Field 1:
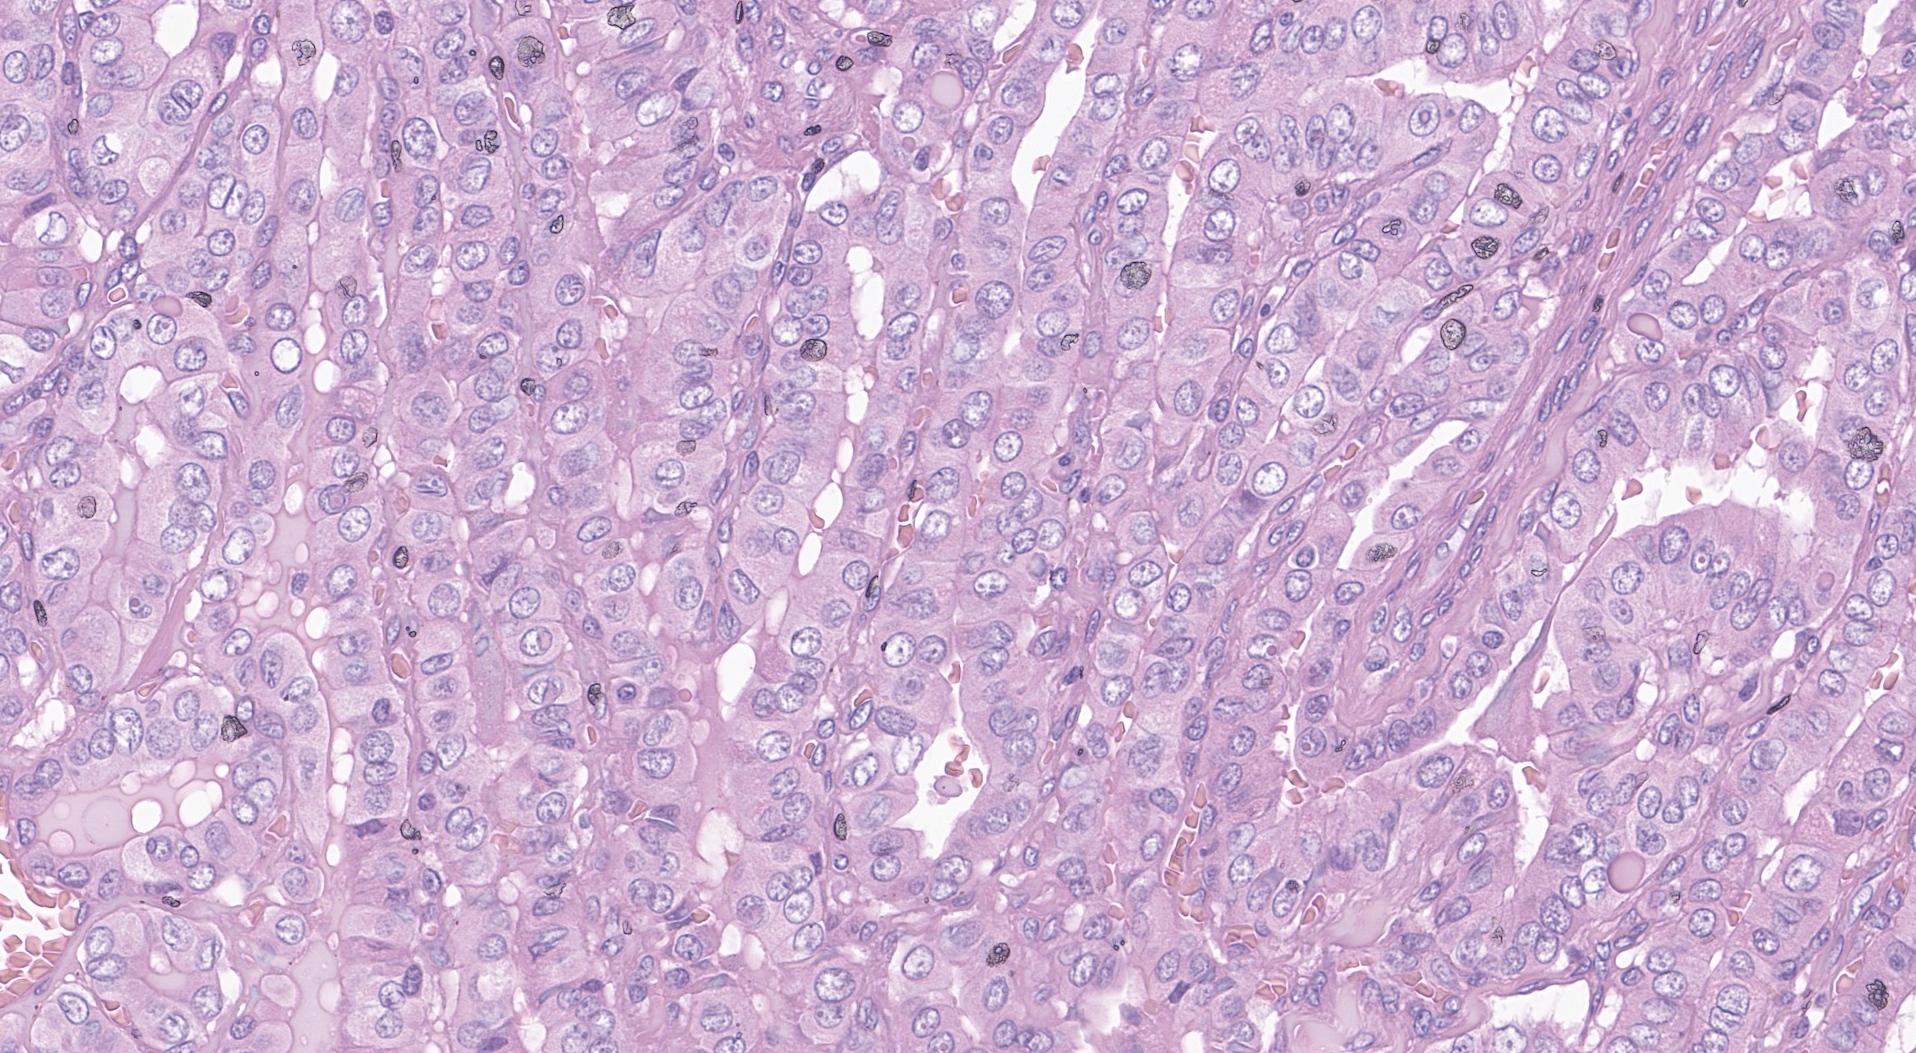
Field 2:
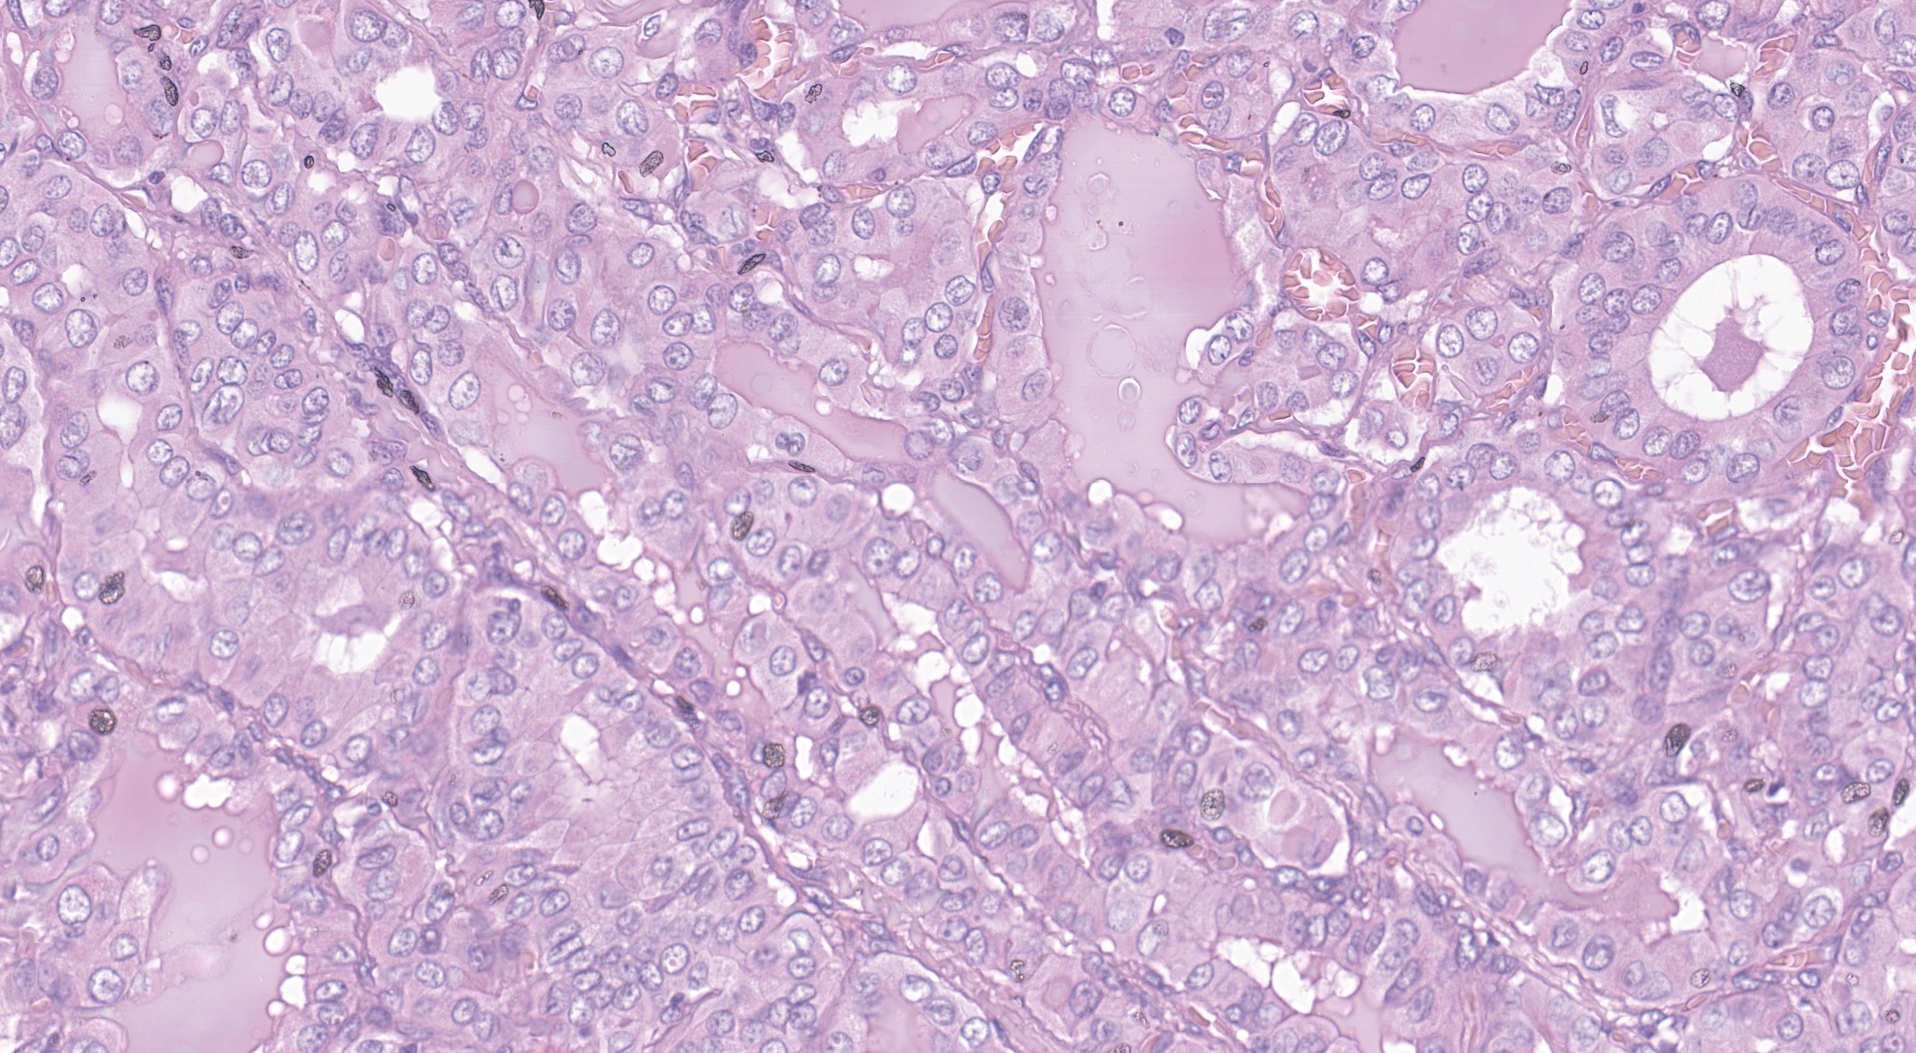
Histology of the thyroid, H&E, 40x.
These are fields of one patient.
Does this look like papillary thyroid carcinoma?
Yes. The appearance is that of papillary thyroid carcinoma.